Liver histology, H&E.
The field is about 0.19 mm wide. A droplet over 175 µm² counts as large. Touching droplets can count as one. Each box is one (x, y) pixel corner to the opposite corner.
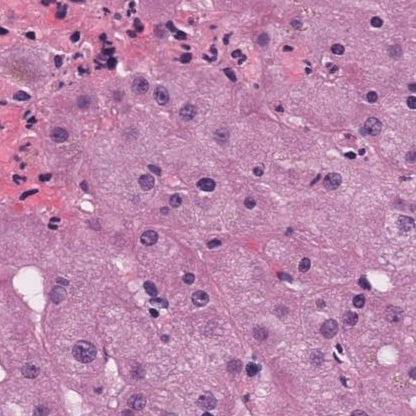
Steatosis: about 1.2% of the tissue area
Pattern: a mix of large and small droplets
Droplets: 1 large droplet (about 0.6% of the tissue) and 10 small droplets
Large droplet:
(11, 267) to (43, 311)